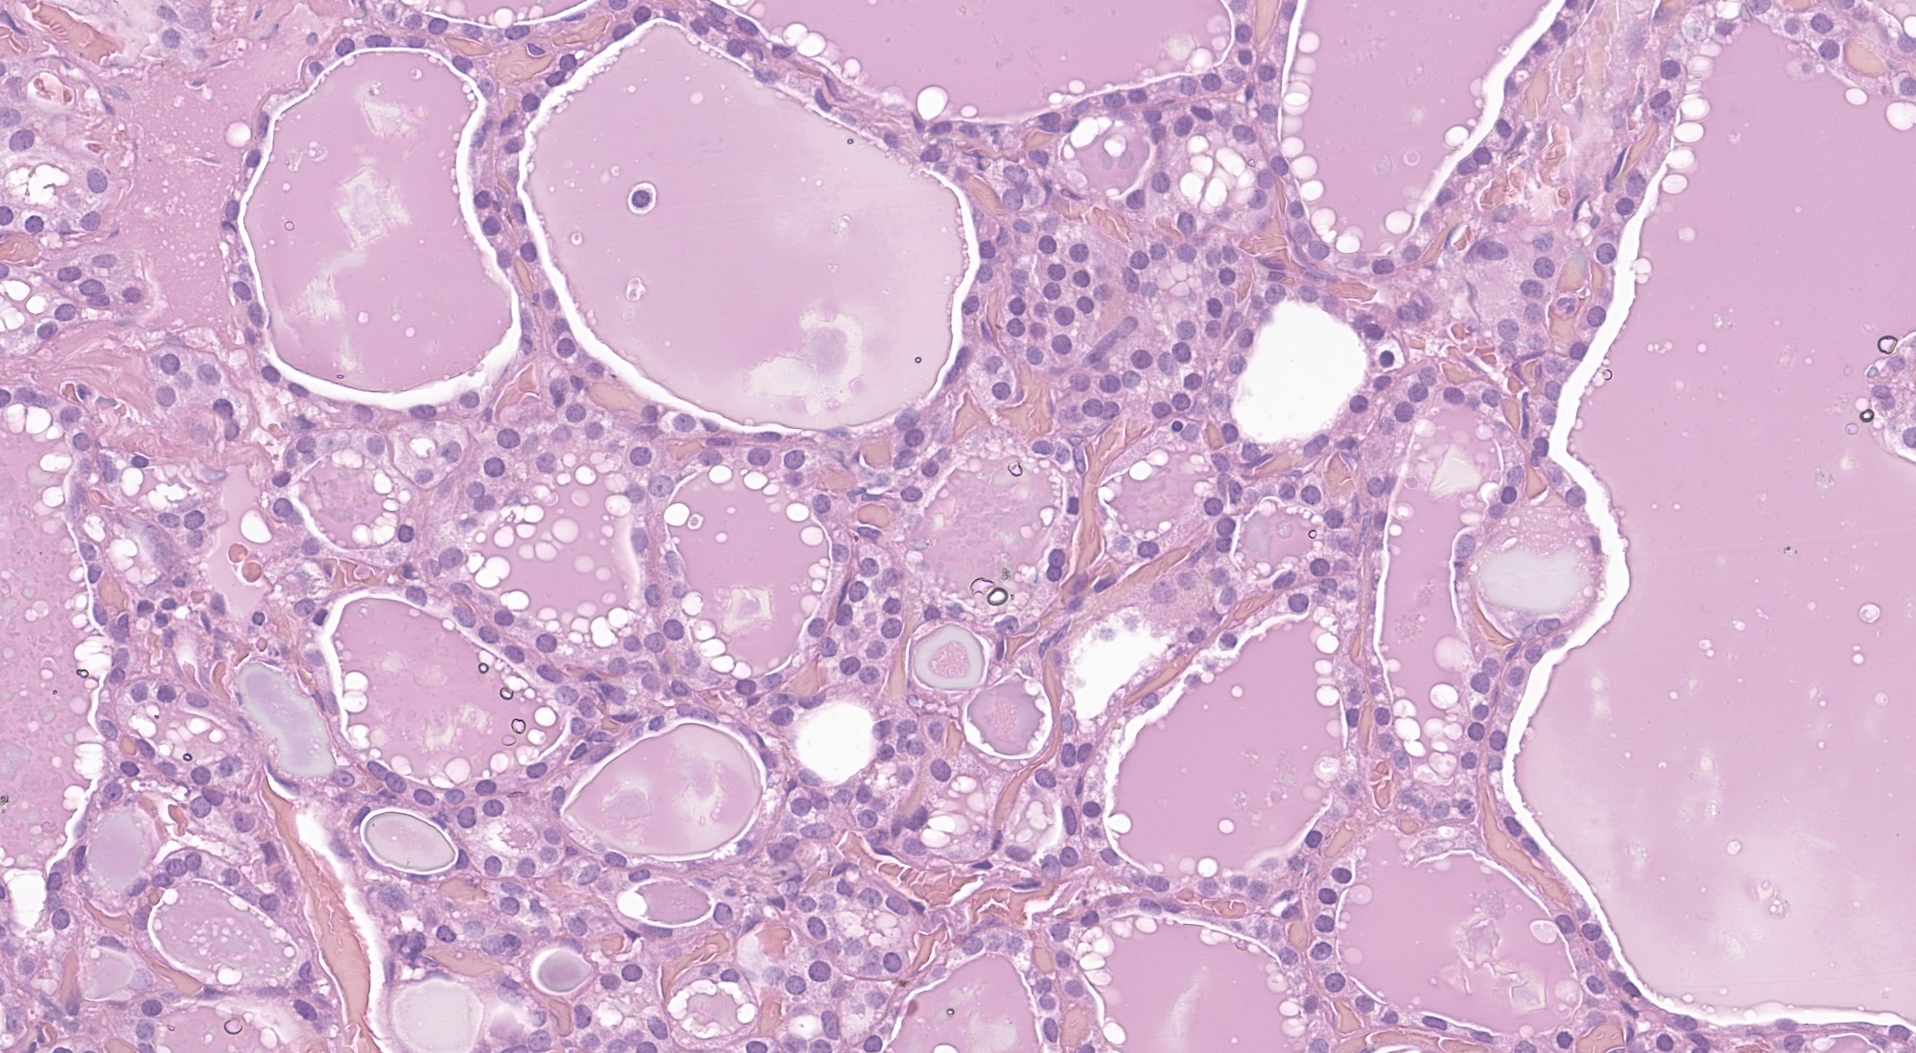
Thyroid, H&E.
Microscopy: thyroid tissue without features of papillary carcinoma.